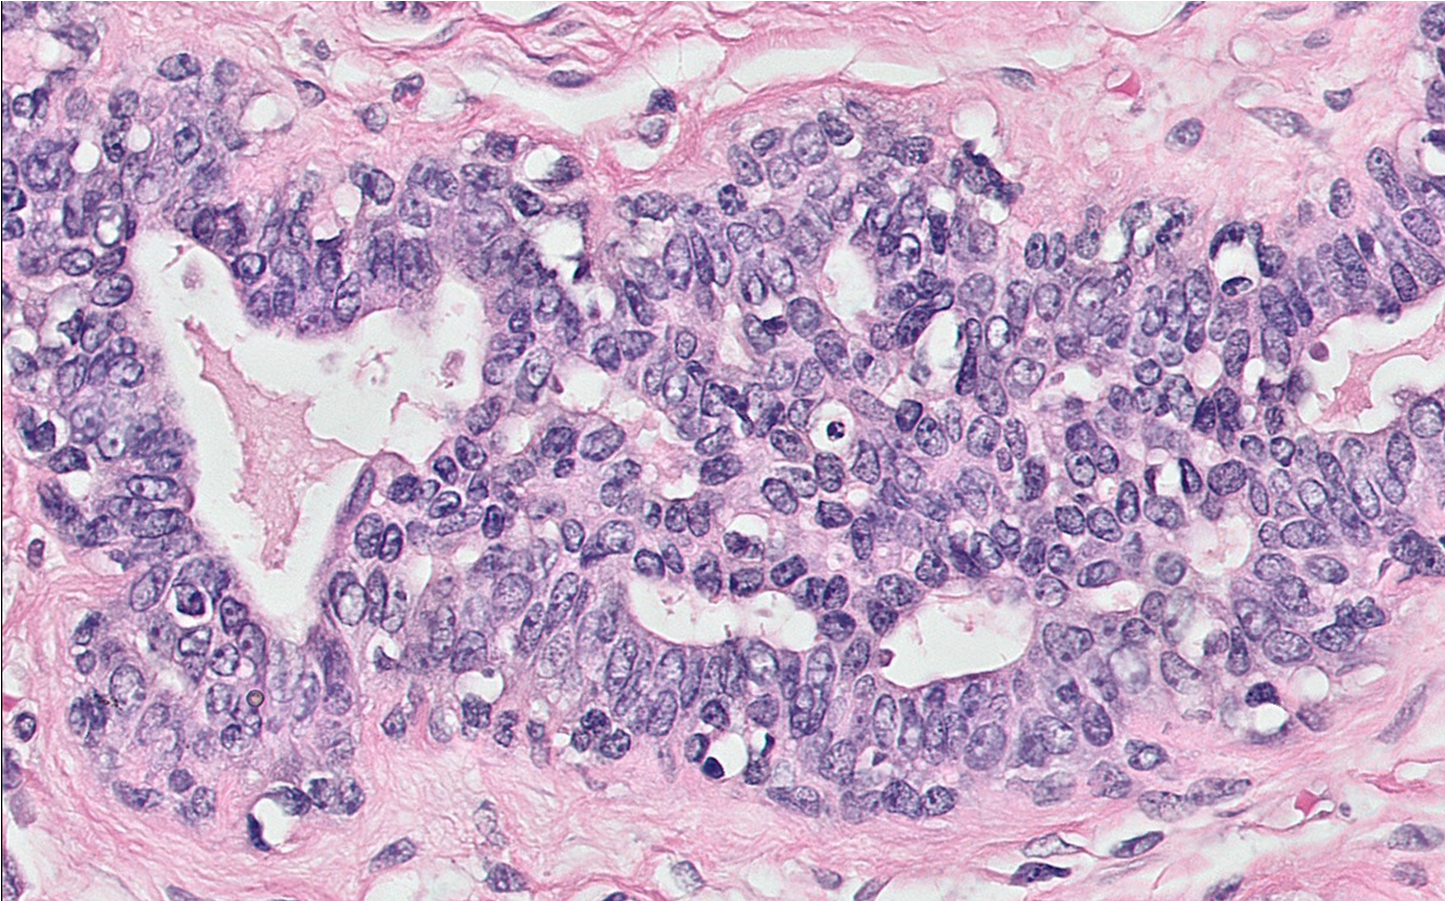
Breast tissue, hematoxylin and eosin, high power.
Intraductal lesion: usual ductal hyperplasia.